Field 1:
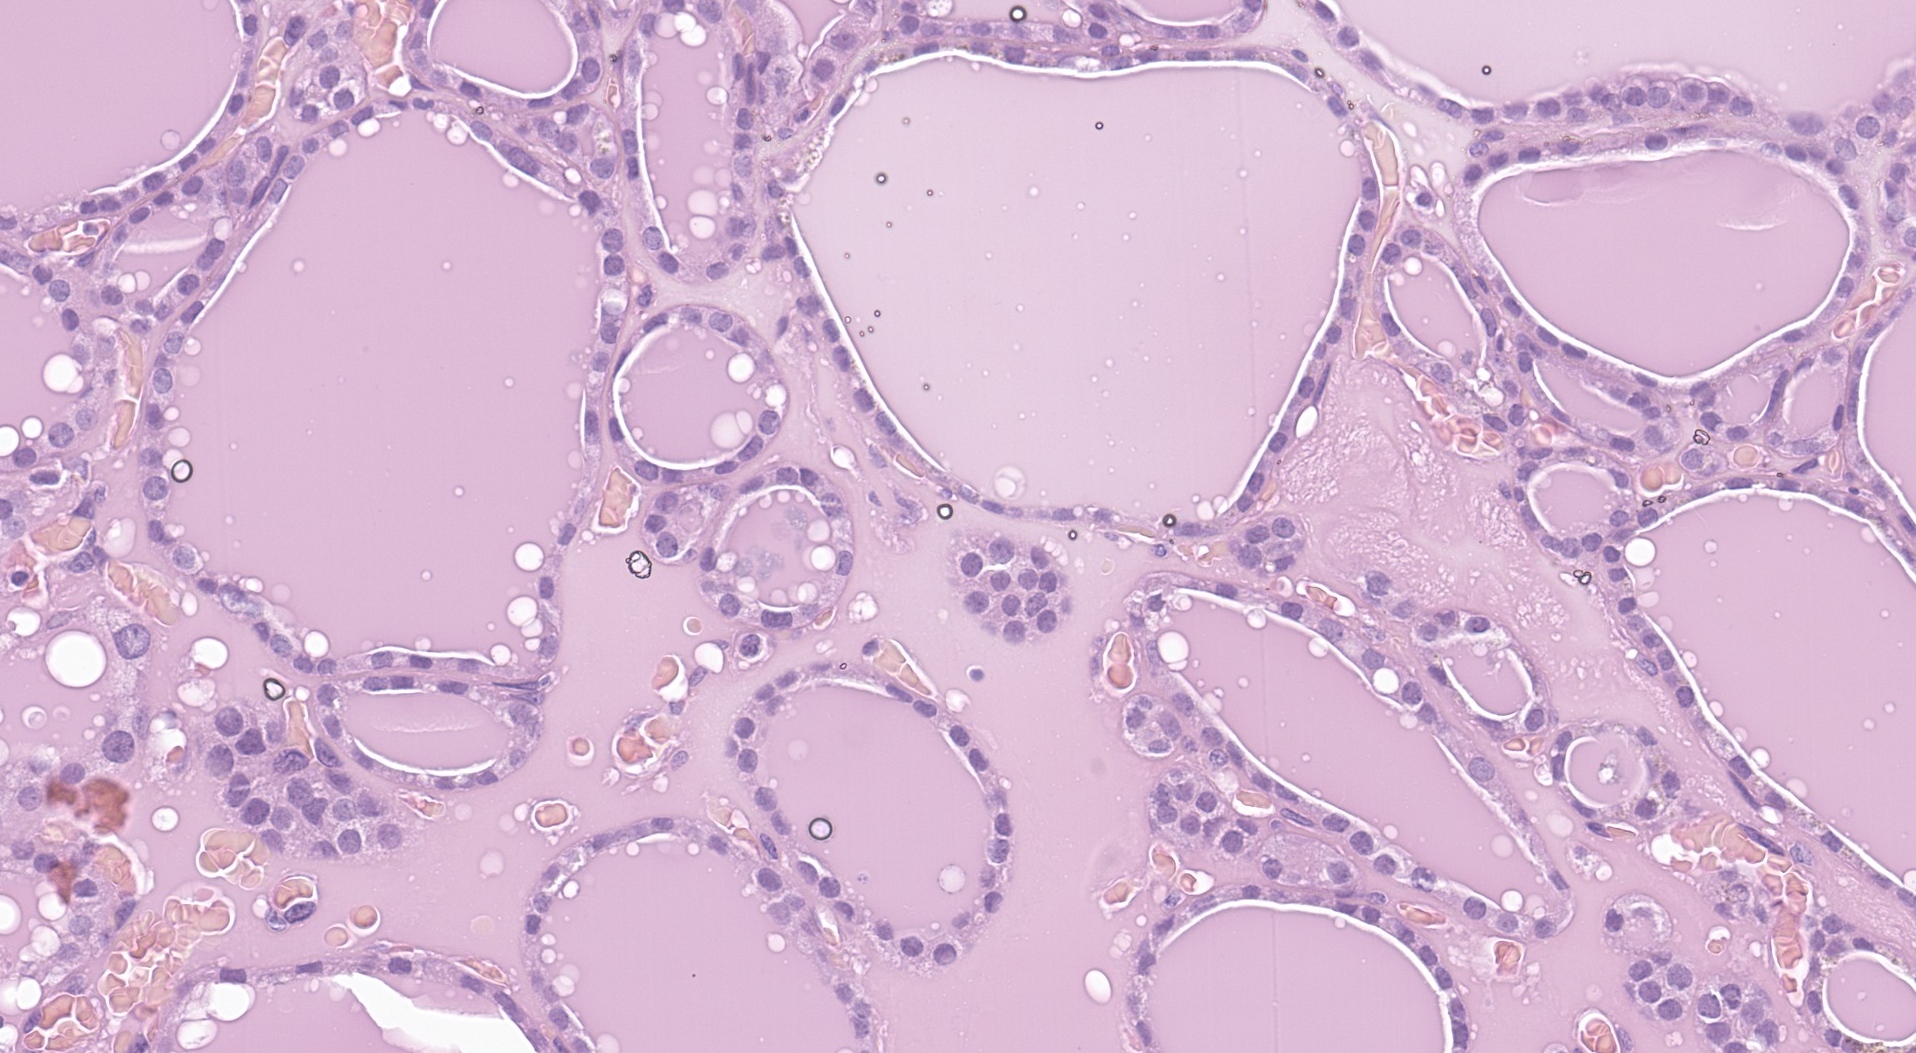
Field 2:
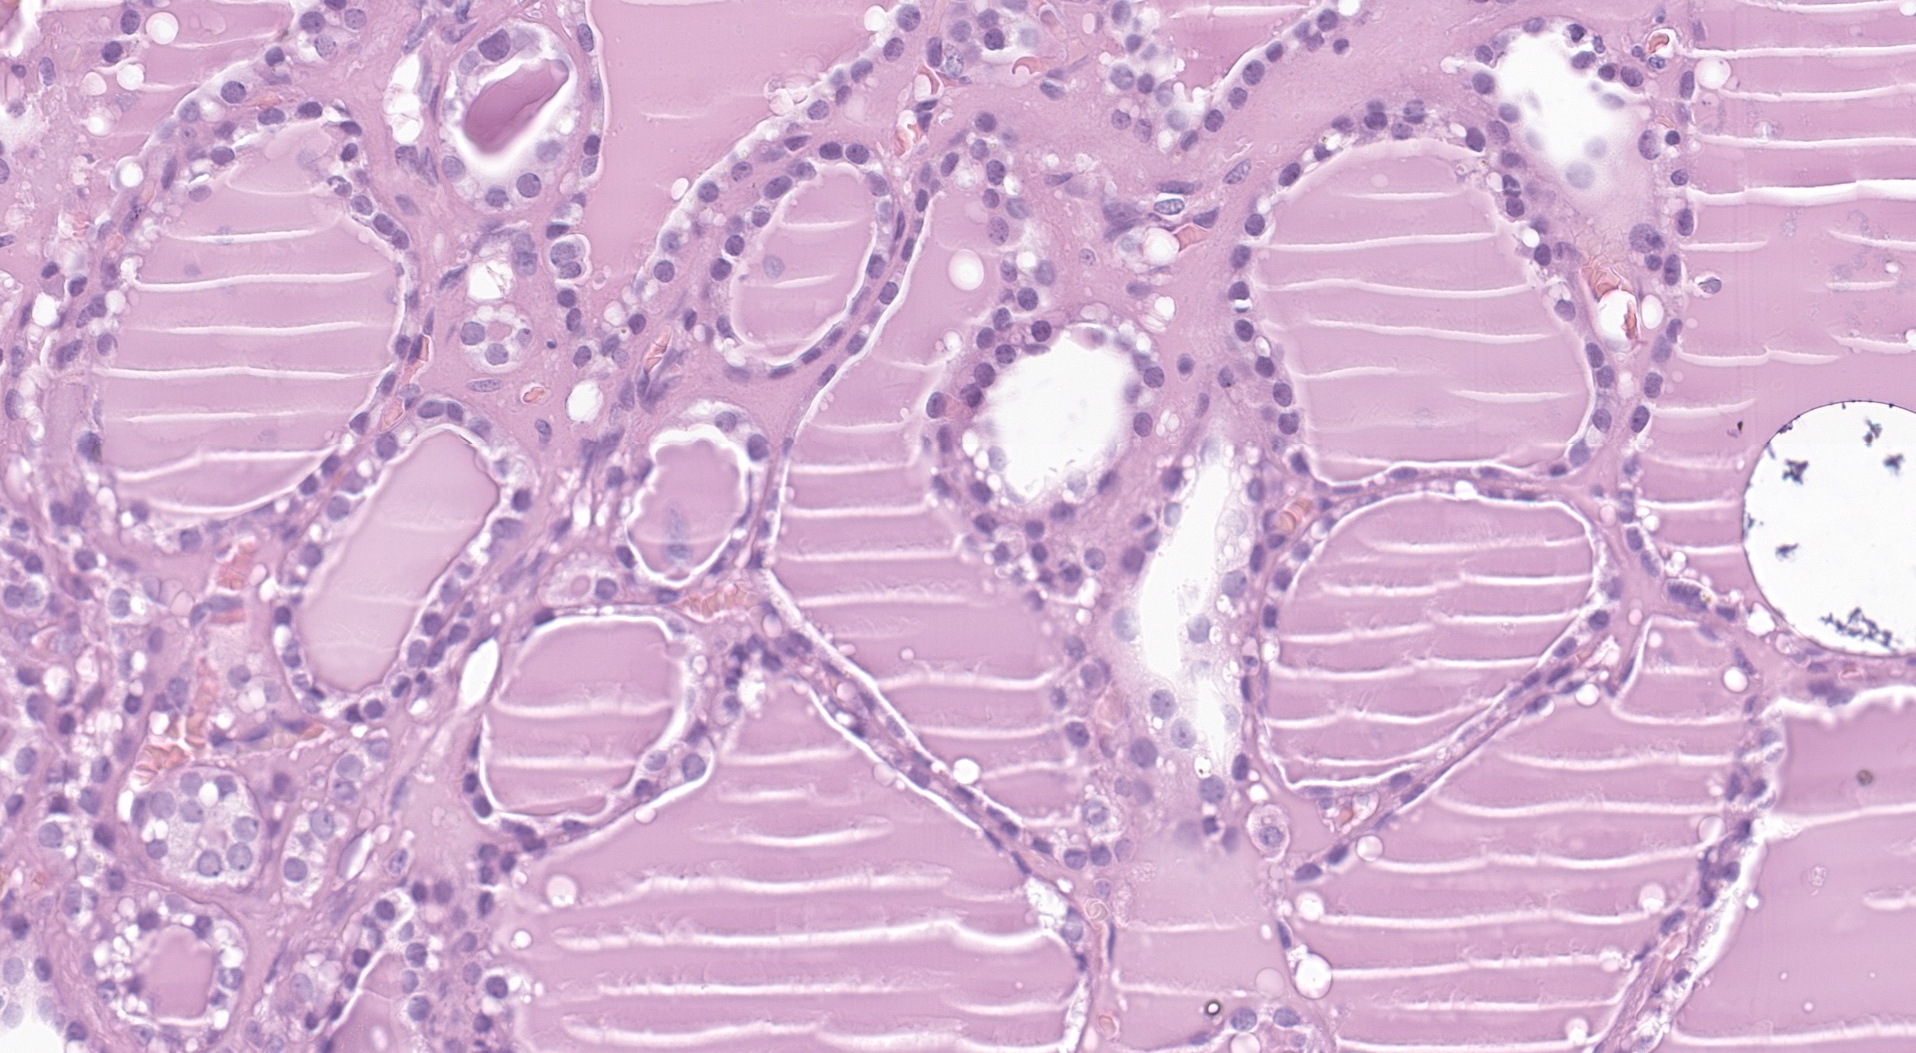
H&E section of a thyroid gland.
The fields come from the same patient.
Findings: no features of papillary thyroid carcinoma.